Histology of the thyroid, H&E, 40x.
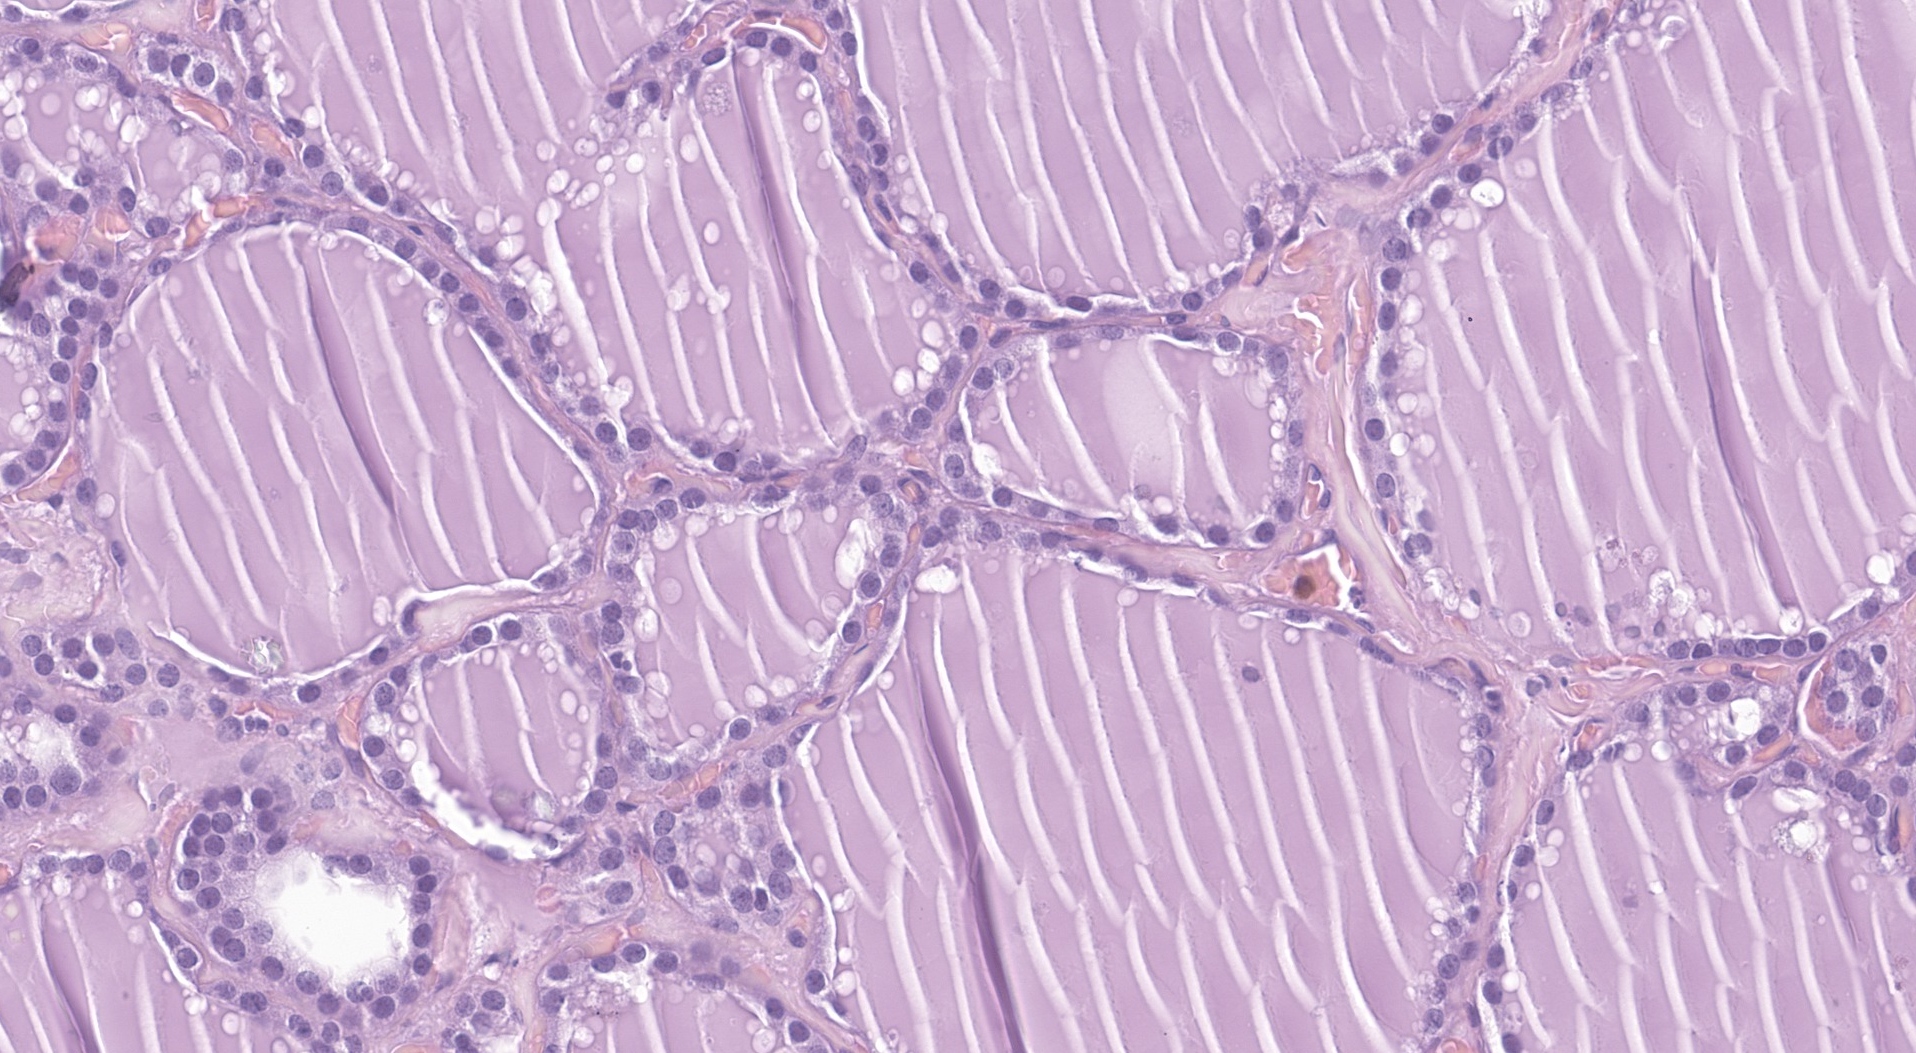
There are no features of papillary thyroid carcinoma.